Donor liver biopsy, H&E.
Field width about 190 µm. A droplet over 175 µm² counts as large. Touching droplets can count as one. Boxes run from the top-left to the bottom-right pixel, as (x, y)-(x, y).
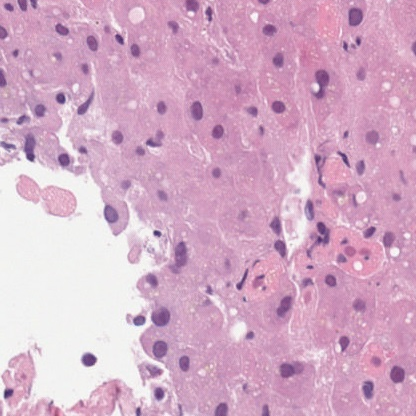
Fat droplets take up about 1.1% of the tissue in this field, only small droplets, about 35 in all.